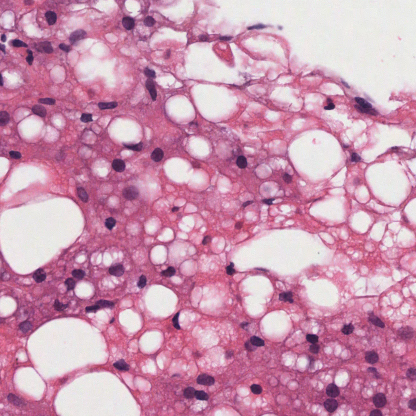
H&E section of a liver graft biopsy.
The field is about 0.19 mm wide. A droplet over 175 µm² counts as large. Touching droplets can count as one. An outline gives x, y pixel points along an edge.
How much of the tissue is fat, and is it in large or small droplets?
About 20%.
Mostly large droplets by area: 12 large fat droplets (about 15% of the tissue) and about 30 small fat droplets.